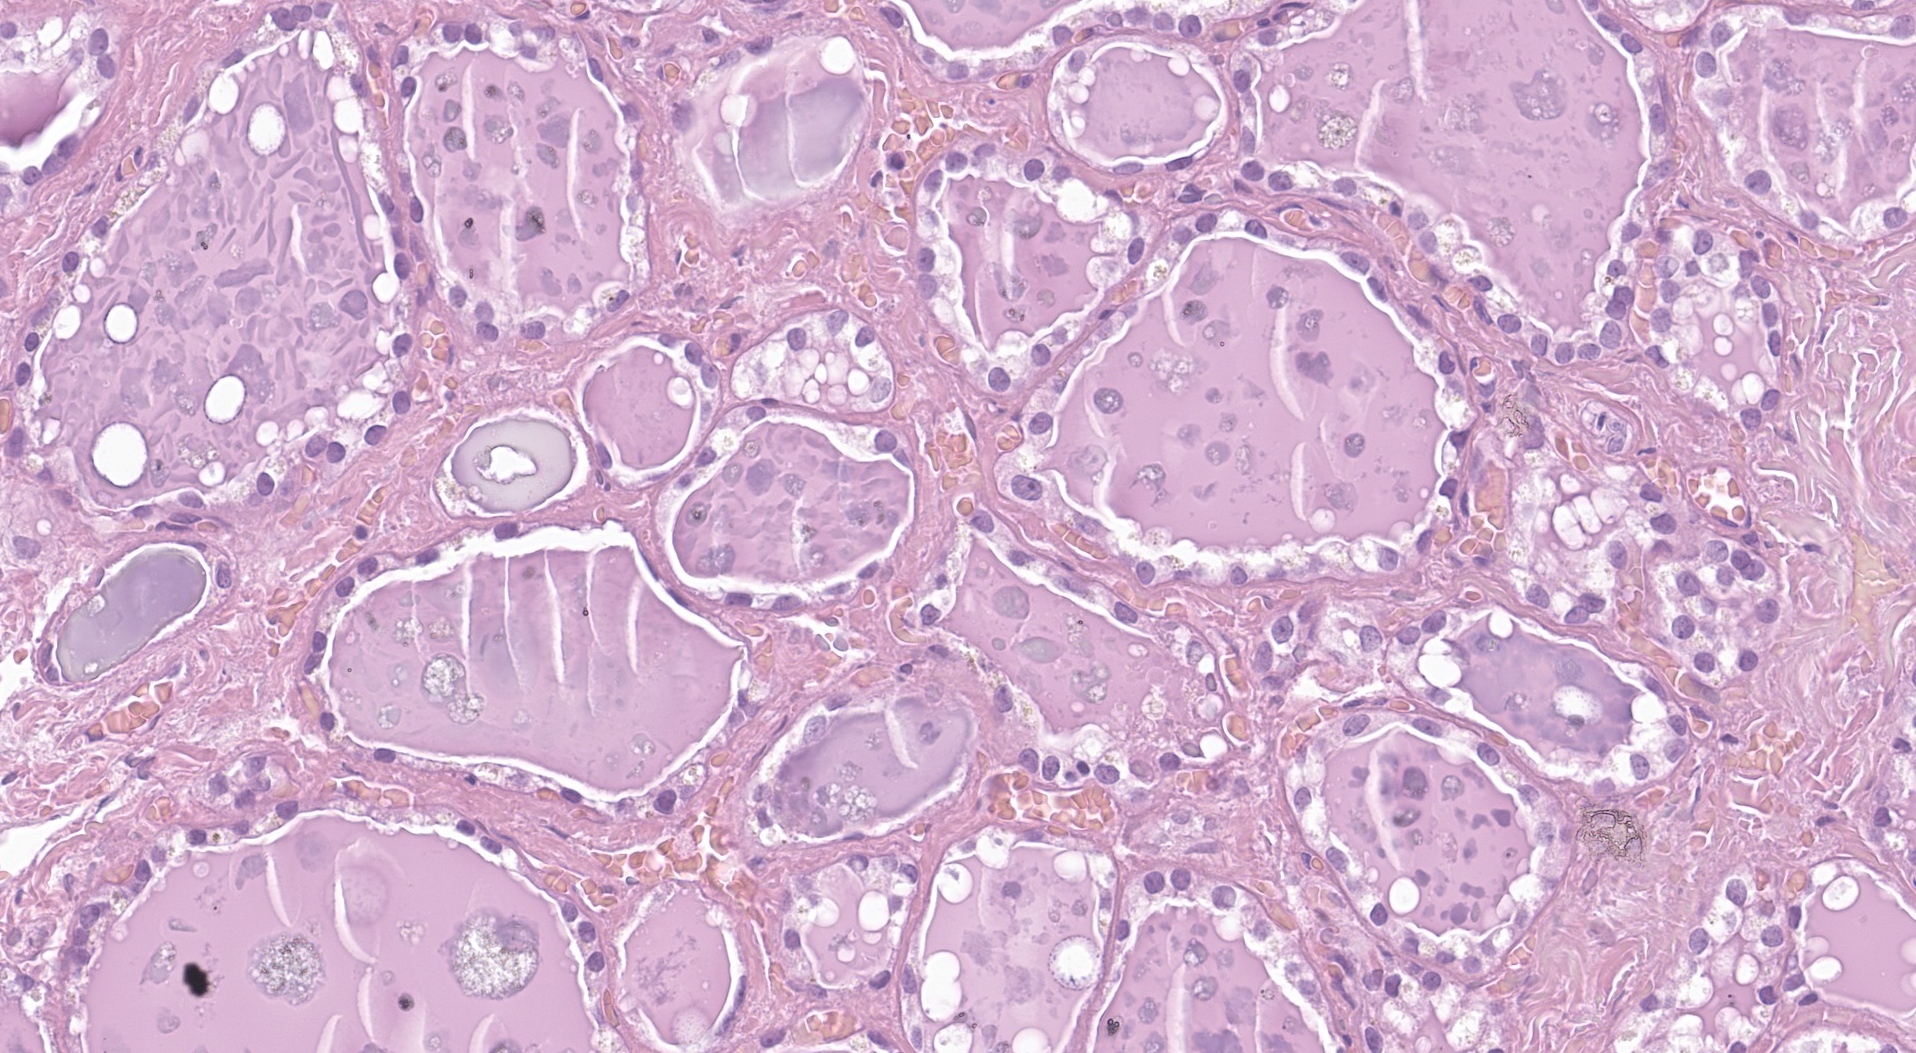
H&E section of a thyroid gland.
This thyroid tissue does not look like papillary carcinoma.